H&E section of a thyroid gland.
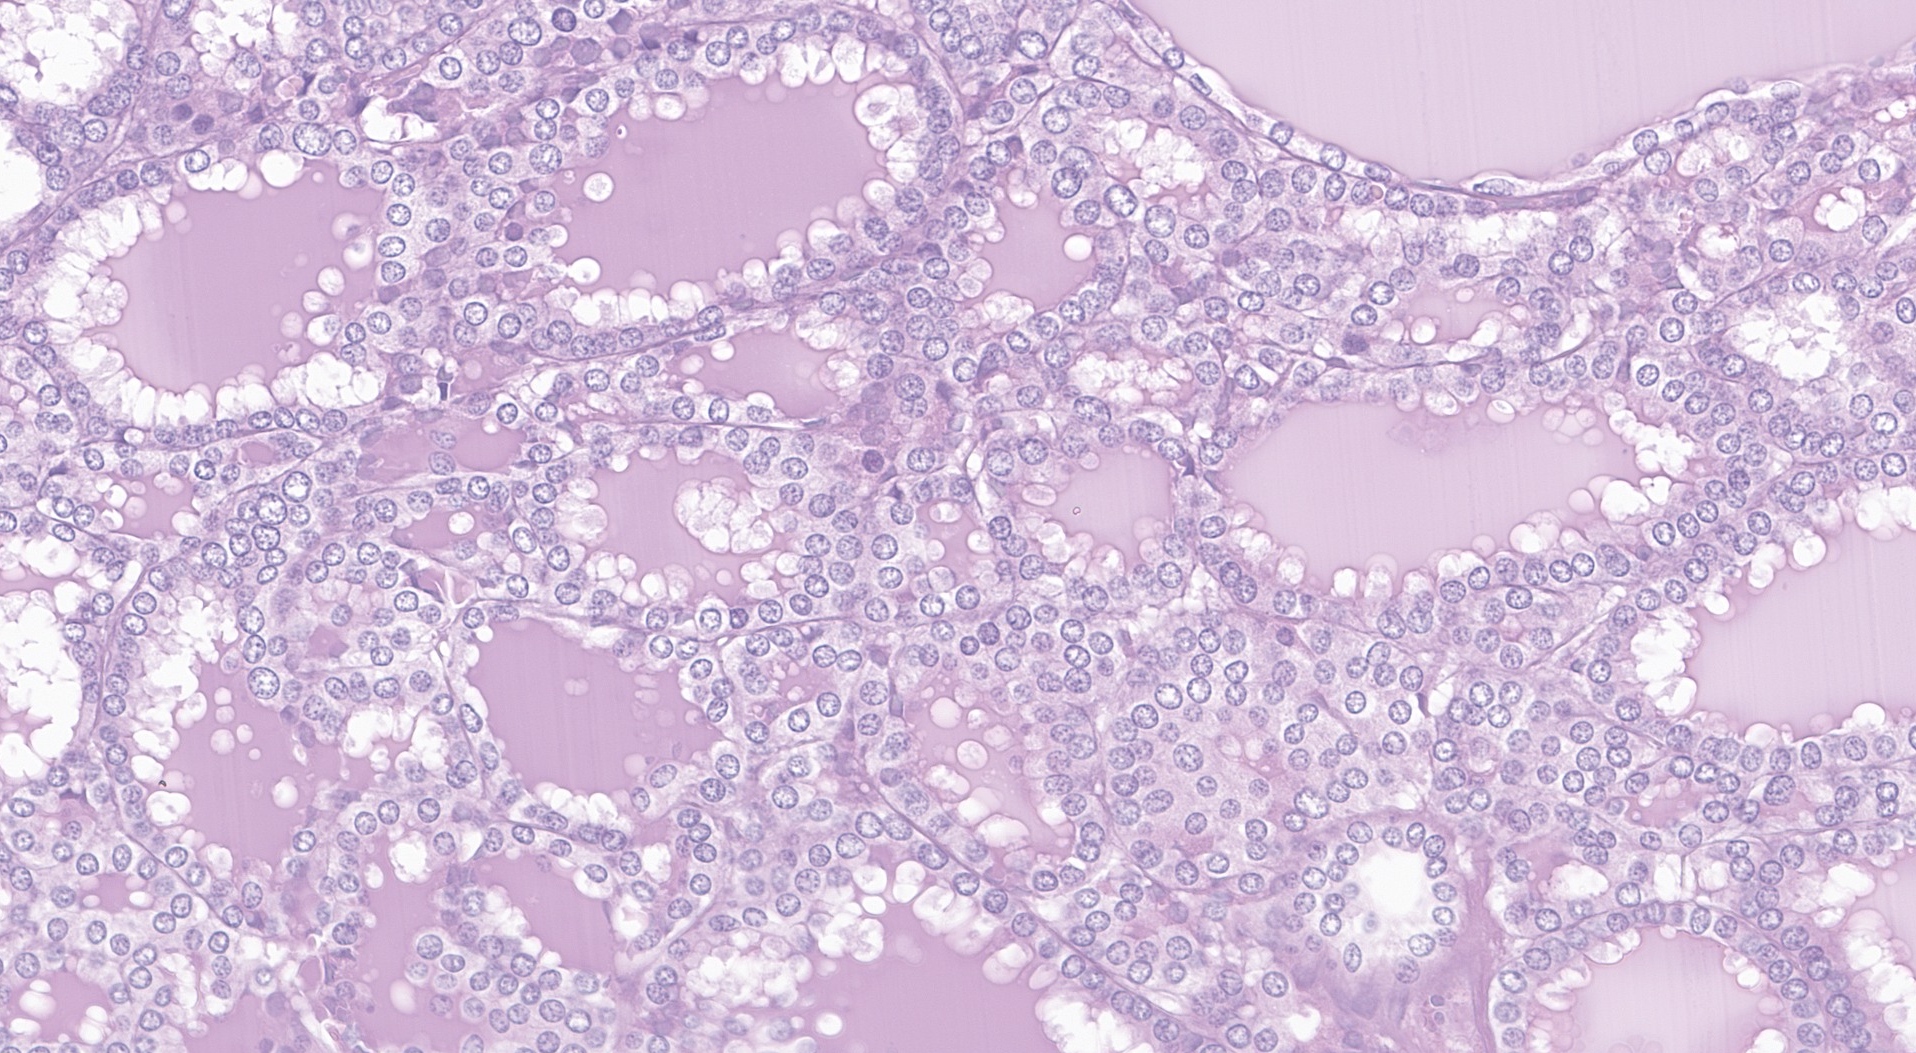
Impression: features of papillary thyroid carcinoma.